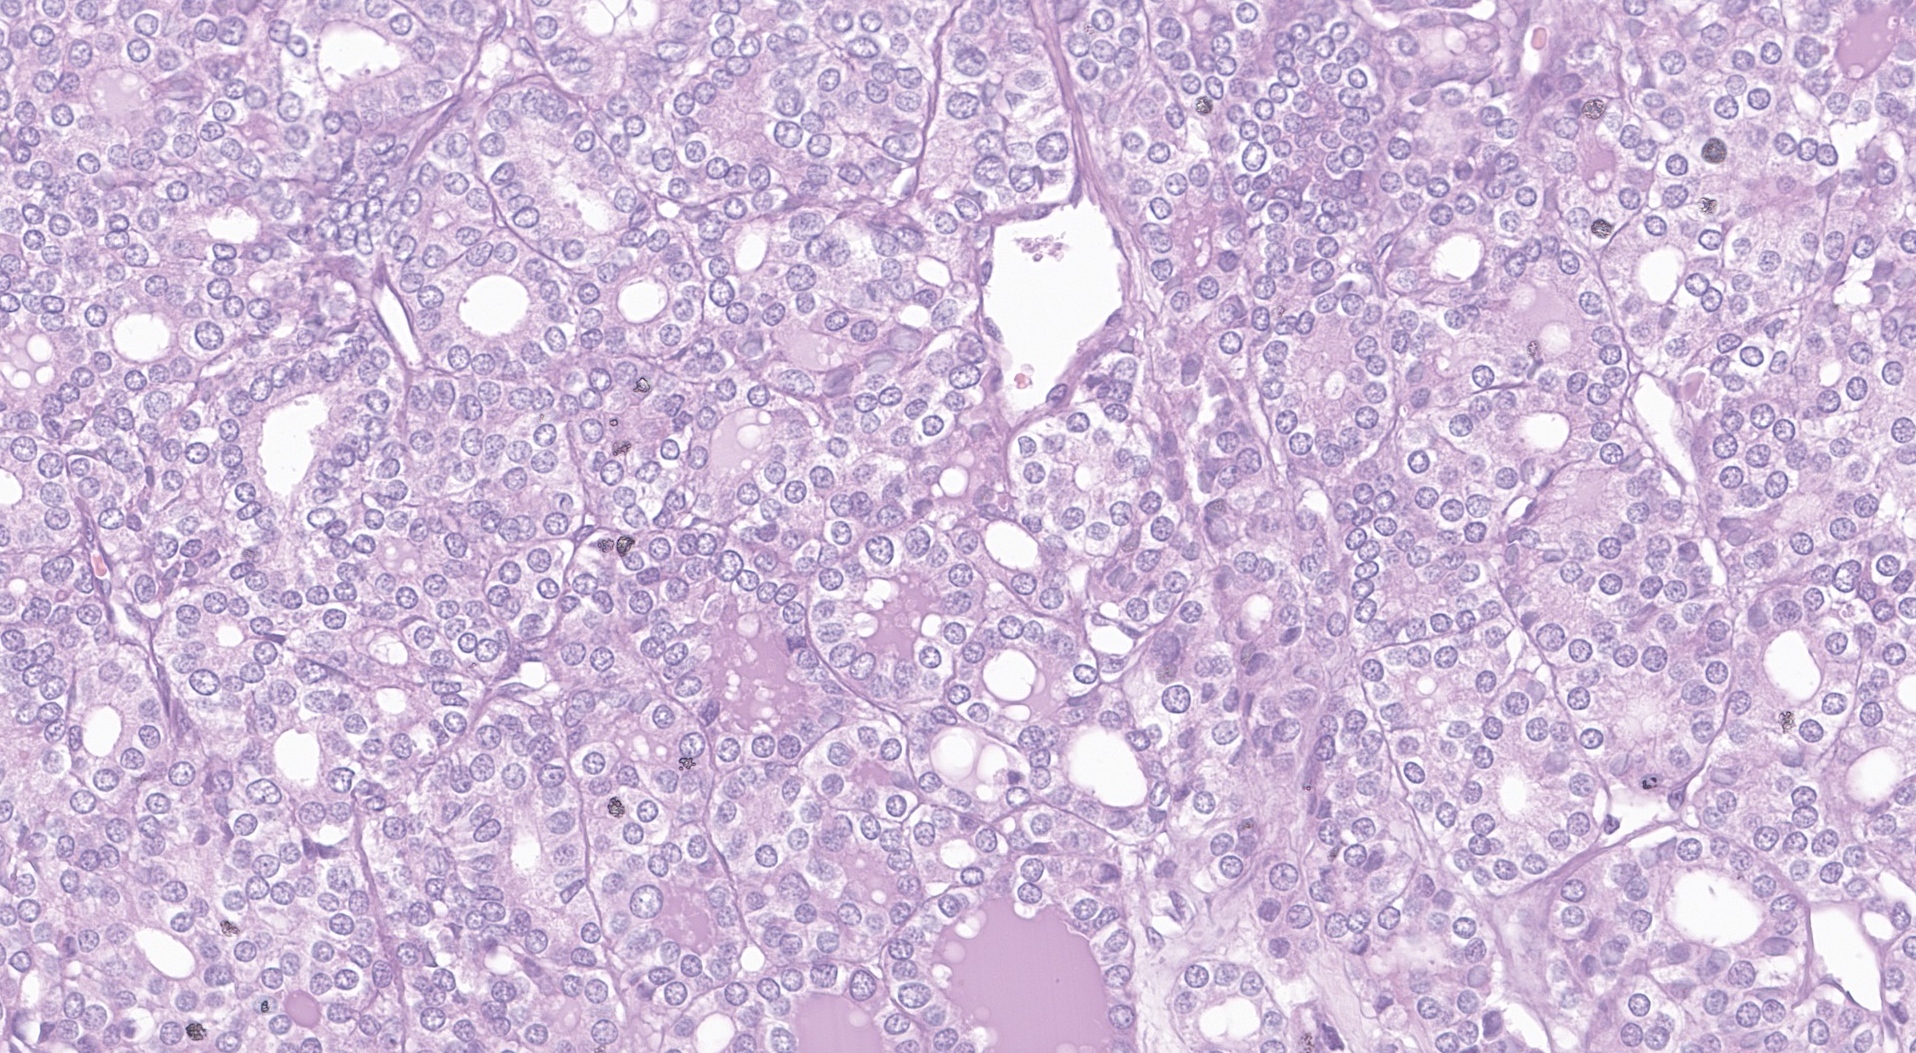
H&E section of a thyroid gland.
Microscopy: features of papillary thyroid carcinoma (PTC).